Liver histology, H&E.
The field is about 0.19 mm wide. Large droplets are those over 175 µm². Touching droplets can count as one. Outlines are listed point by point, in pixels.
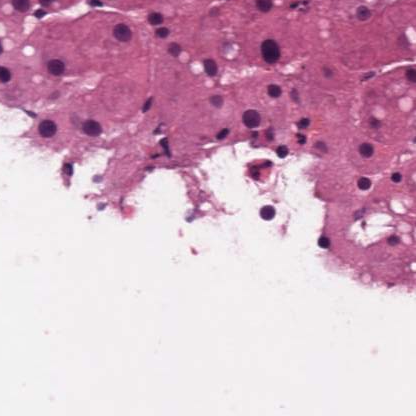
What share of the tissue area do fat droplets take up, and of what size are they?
About 1.8%.
Only small droplets, about 15 in all.